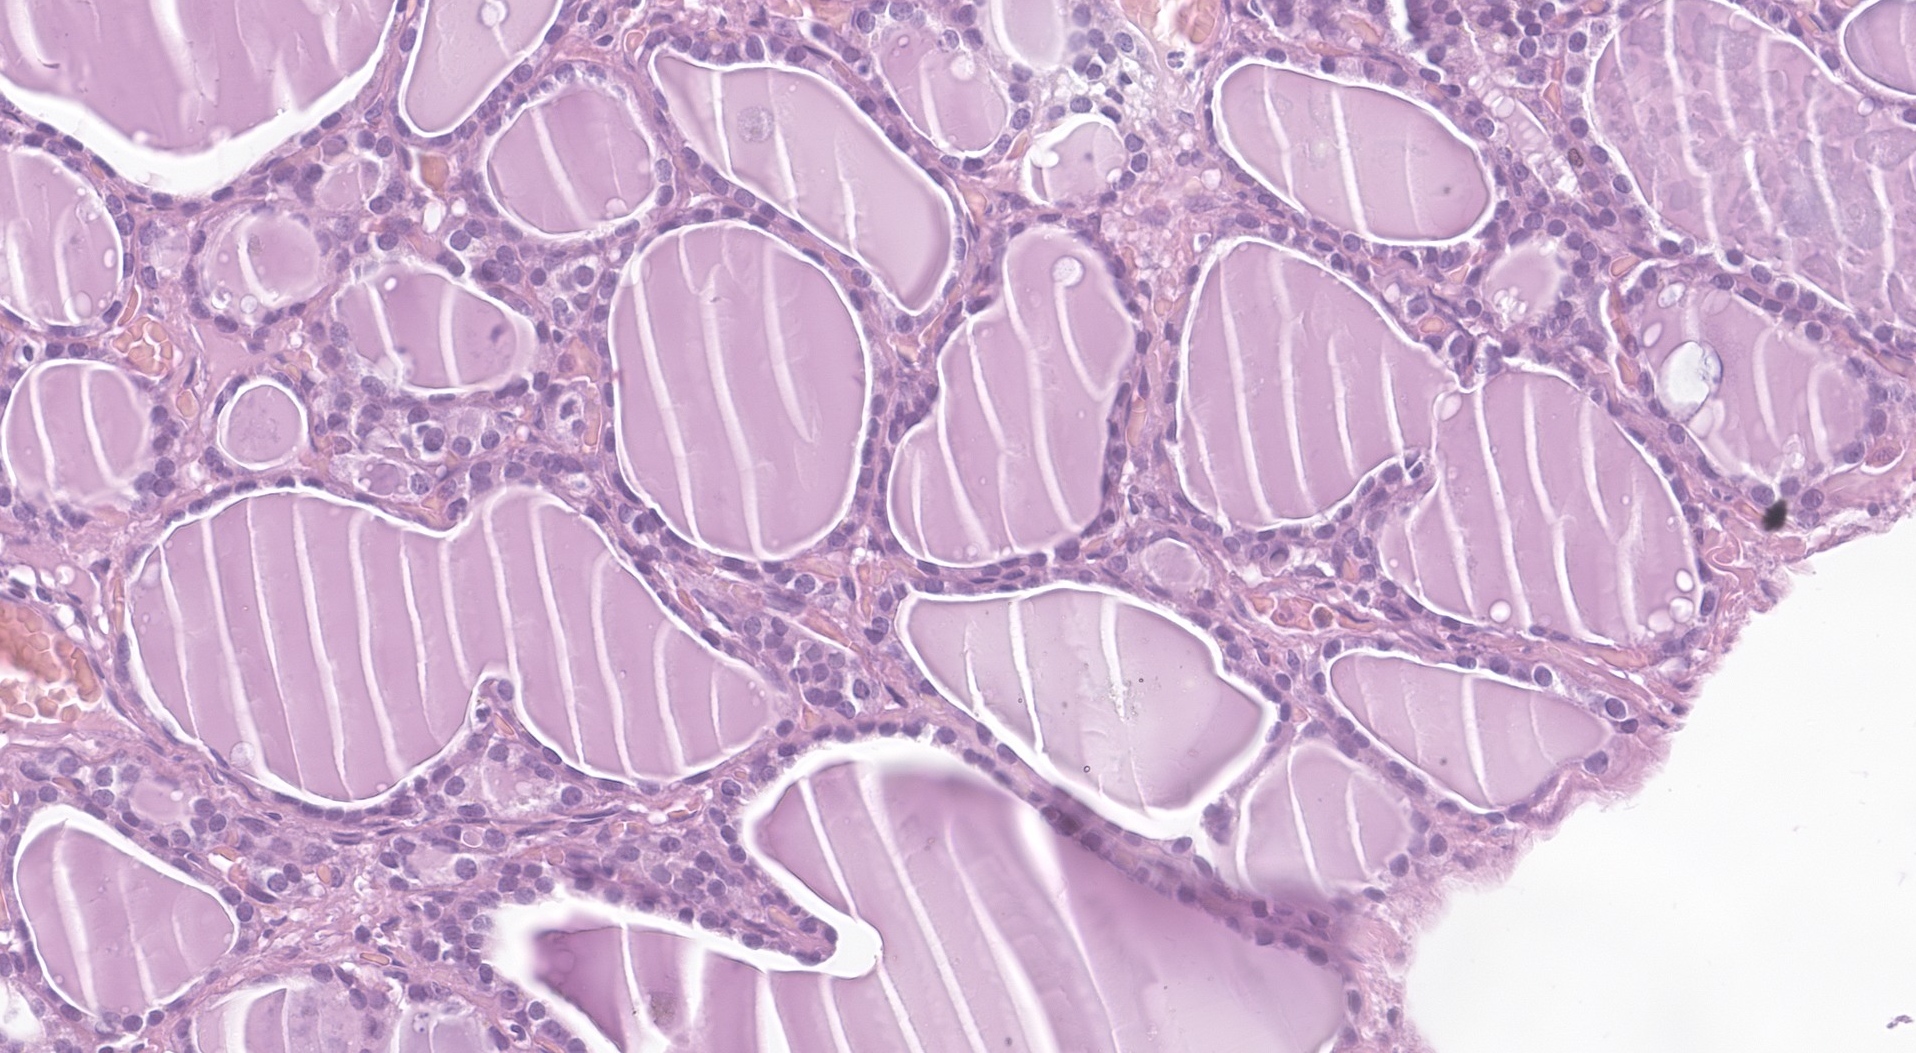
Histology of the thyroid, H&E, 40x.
Microscopy: no features of papillary thyroid carcinoma.